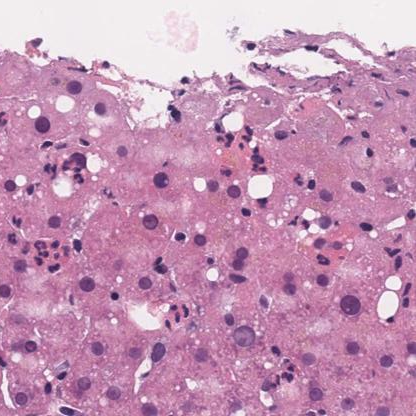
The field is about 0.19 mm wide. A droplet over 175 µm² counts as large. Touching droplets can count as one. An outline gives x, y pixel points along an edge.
H&E section of a liver graft biopsy.
Steatosis: about 2.9% of the tissue area
Pattern: only small droplets
Droplets: about 75 small fat droplets